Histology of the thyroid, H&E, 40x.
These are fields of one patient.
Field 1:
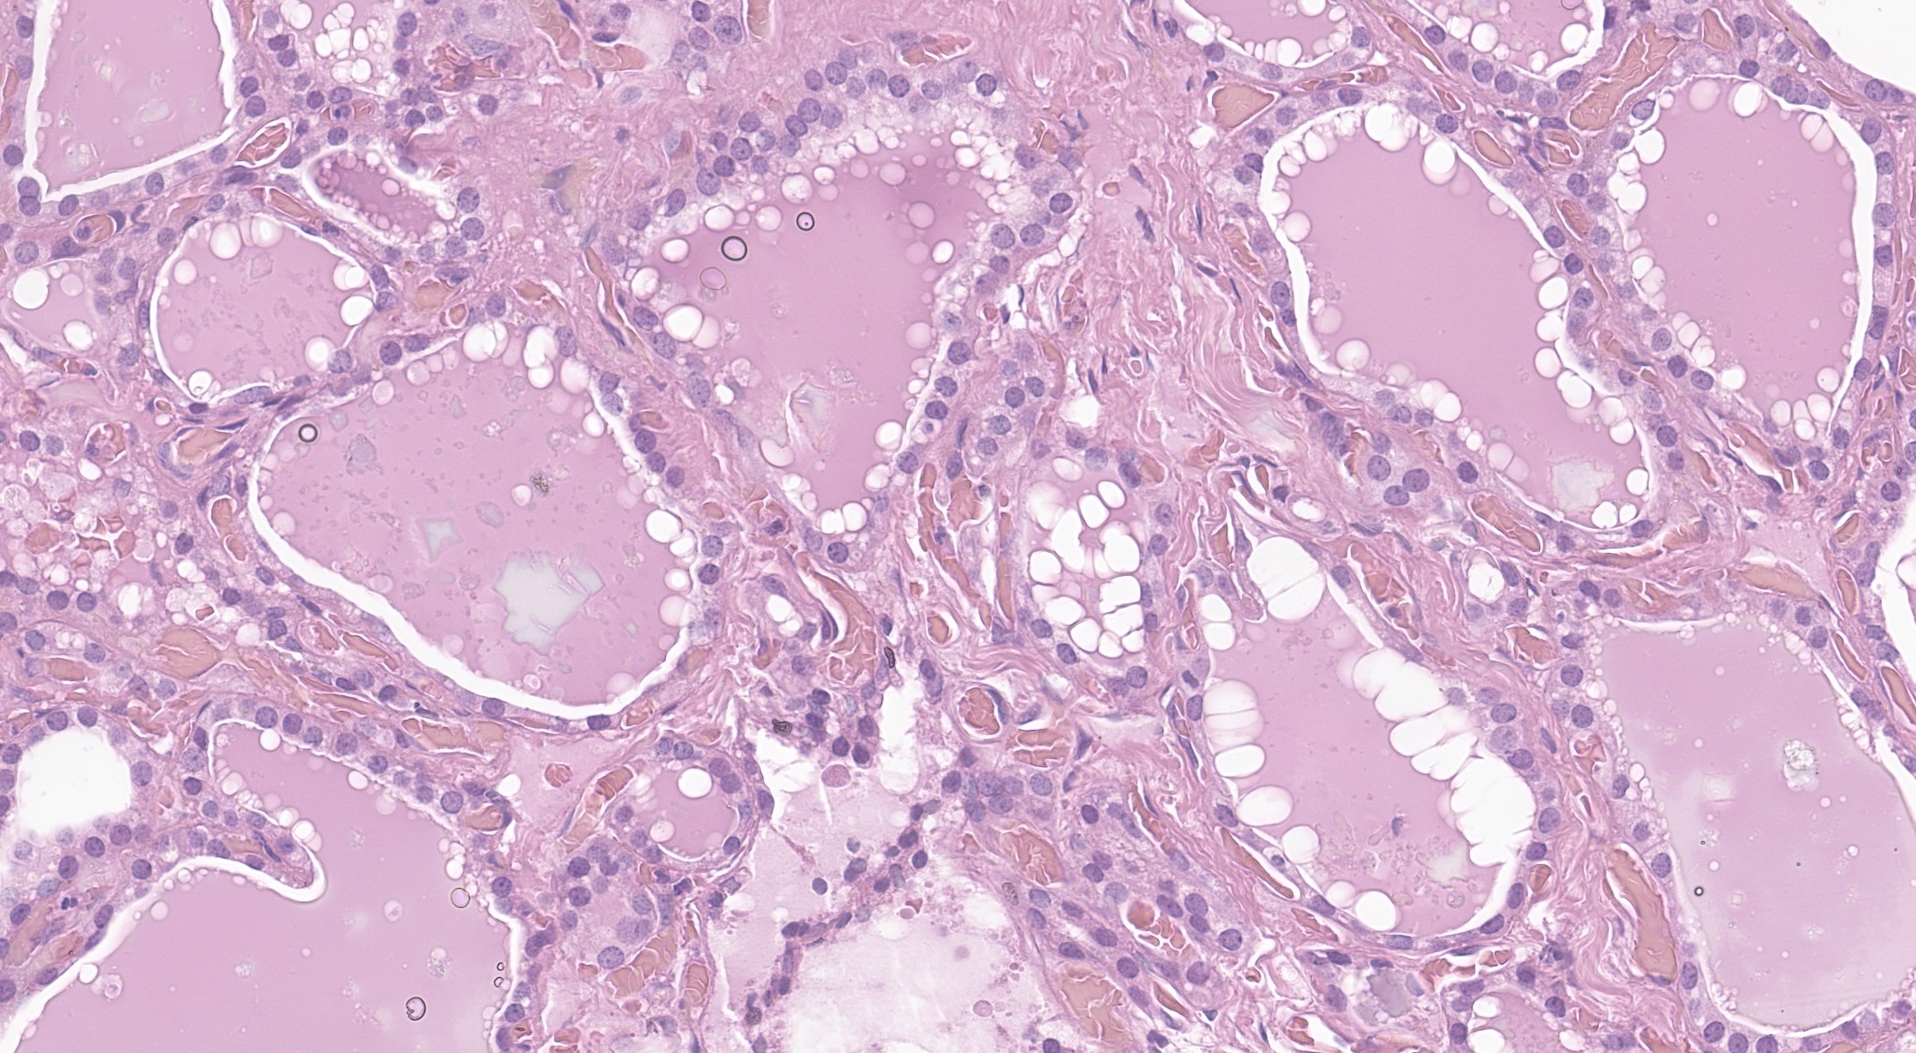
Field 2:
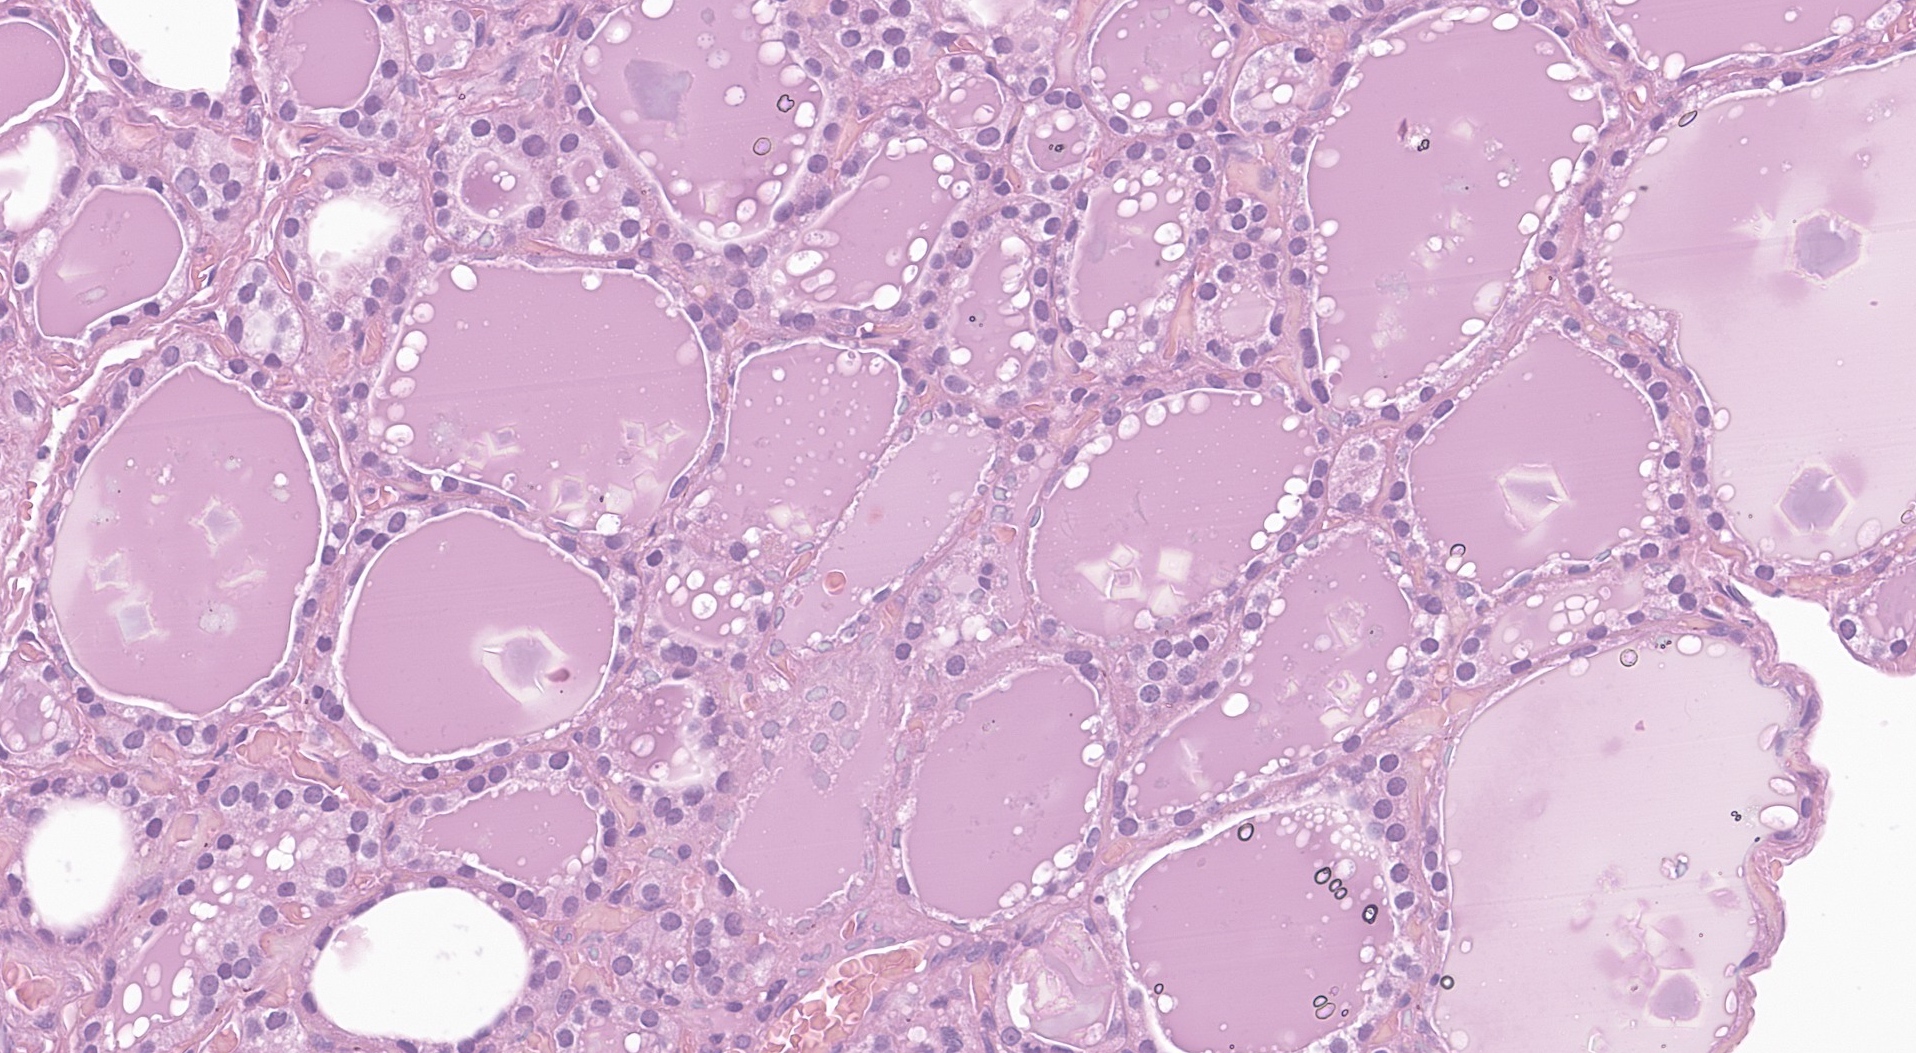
Features of papillary thyroid carcinoma are not seen.